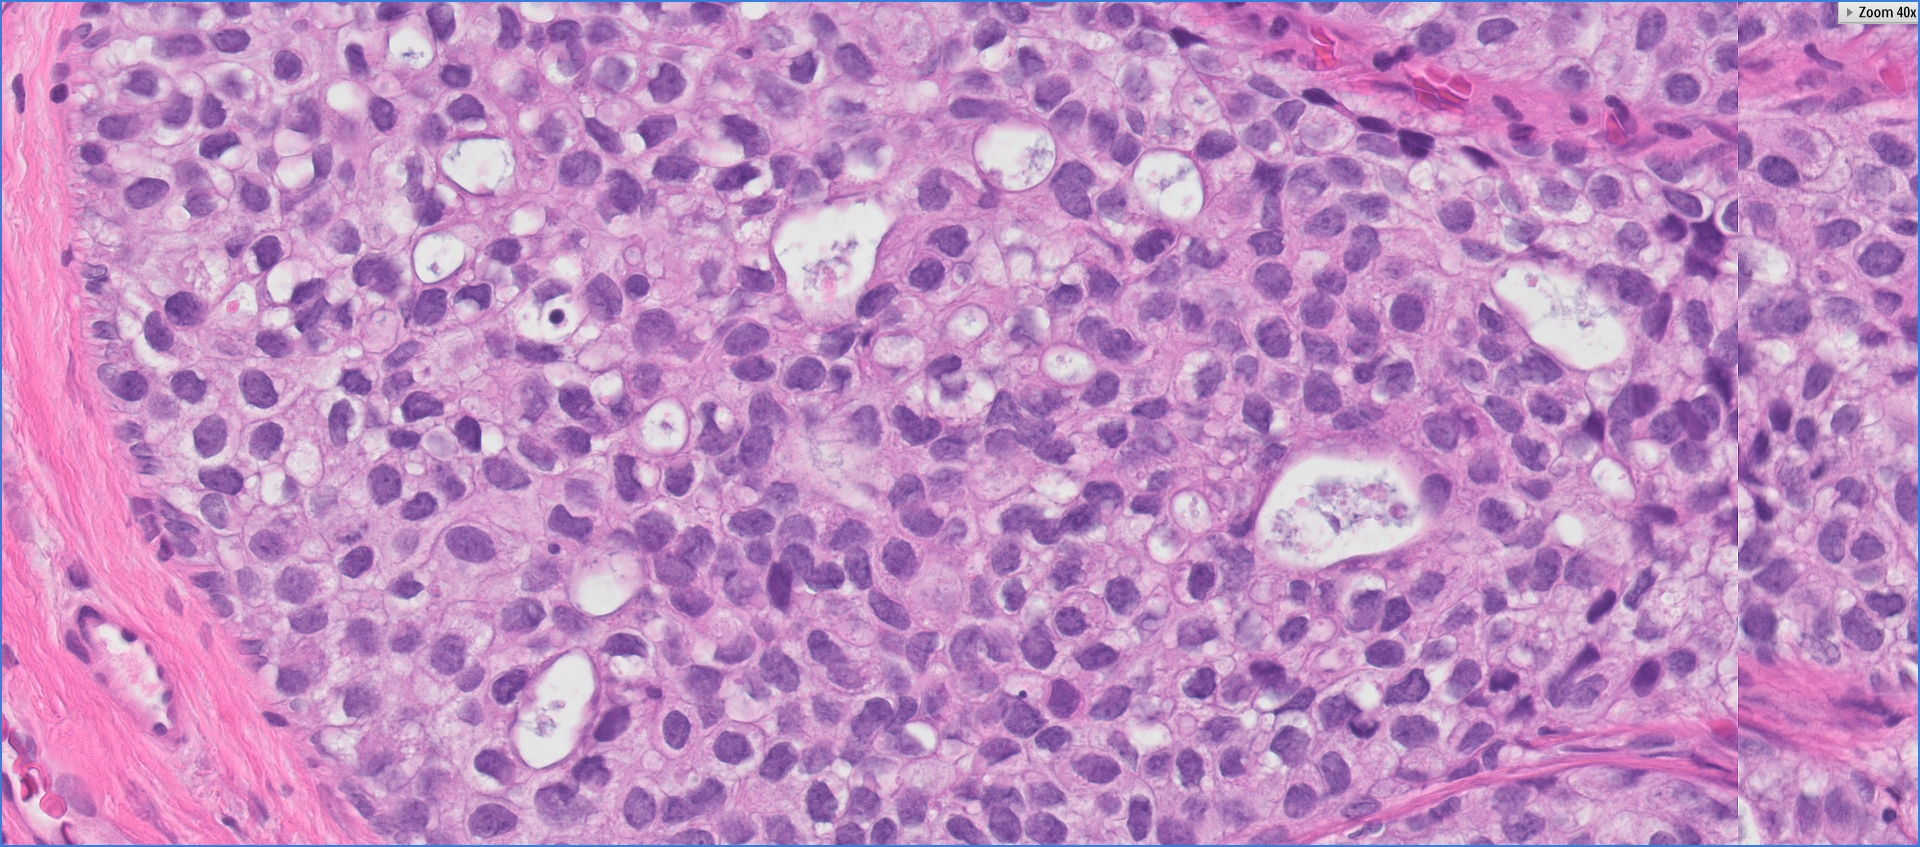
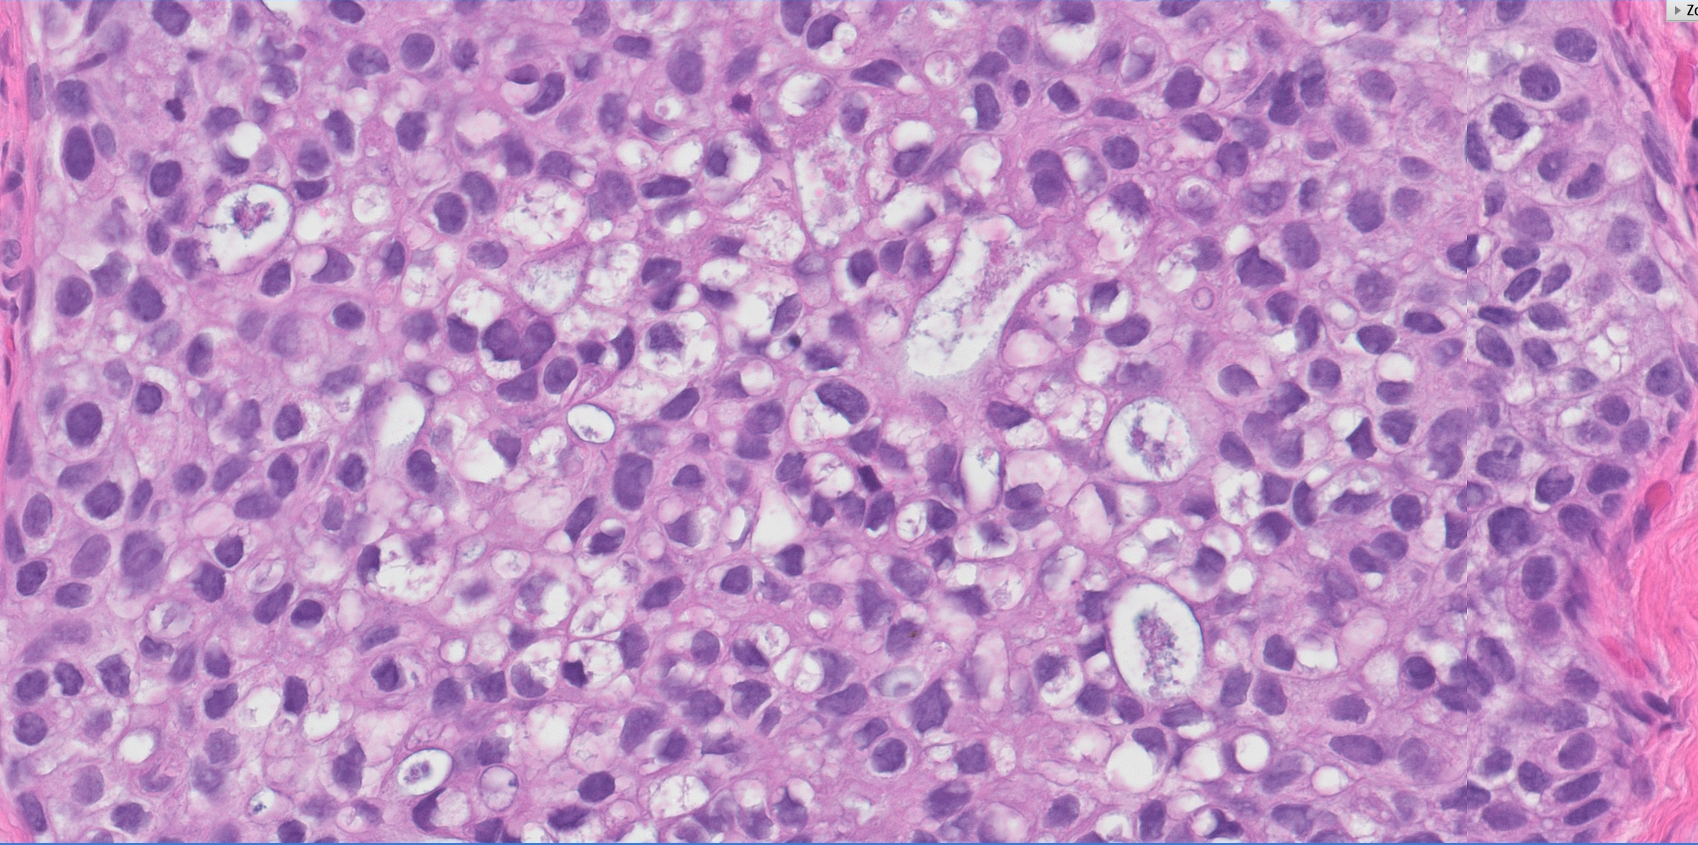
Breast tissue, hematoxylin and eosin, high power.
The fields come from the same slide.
Ducts shown: ductal carcinoma in situ, intermediate grade.